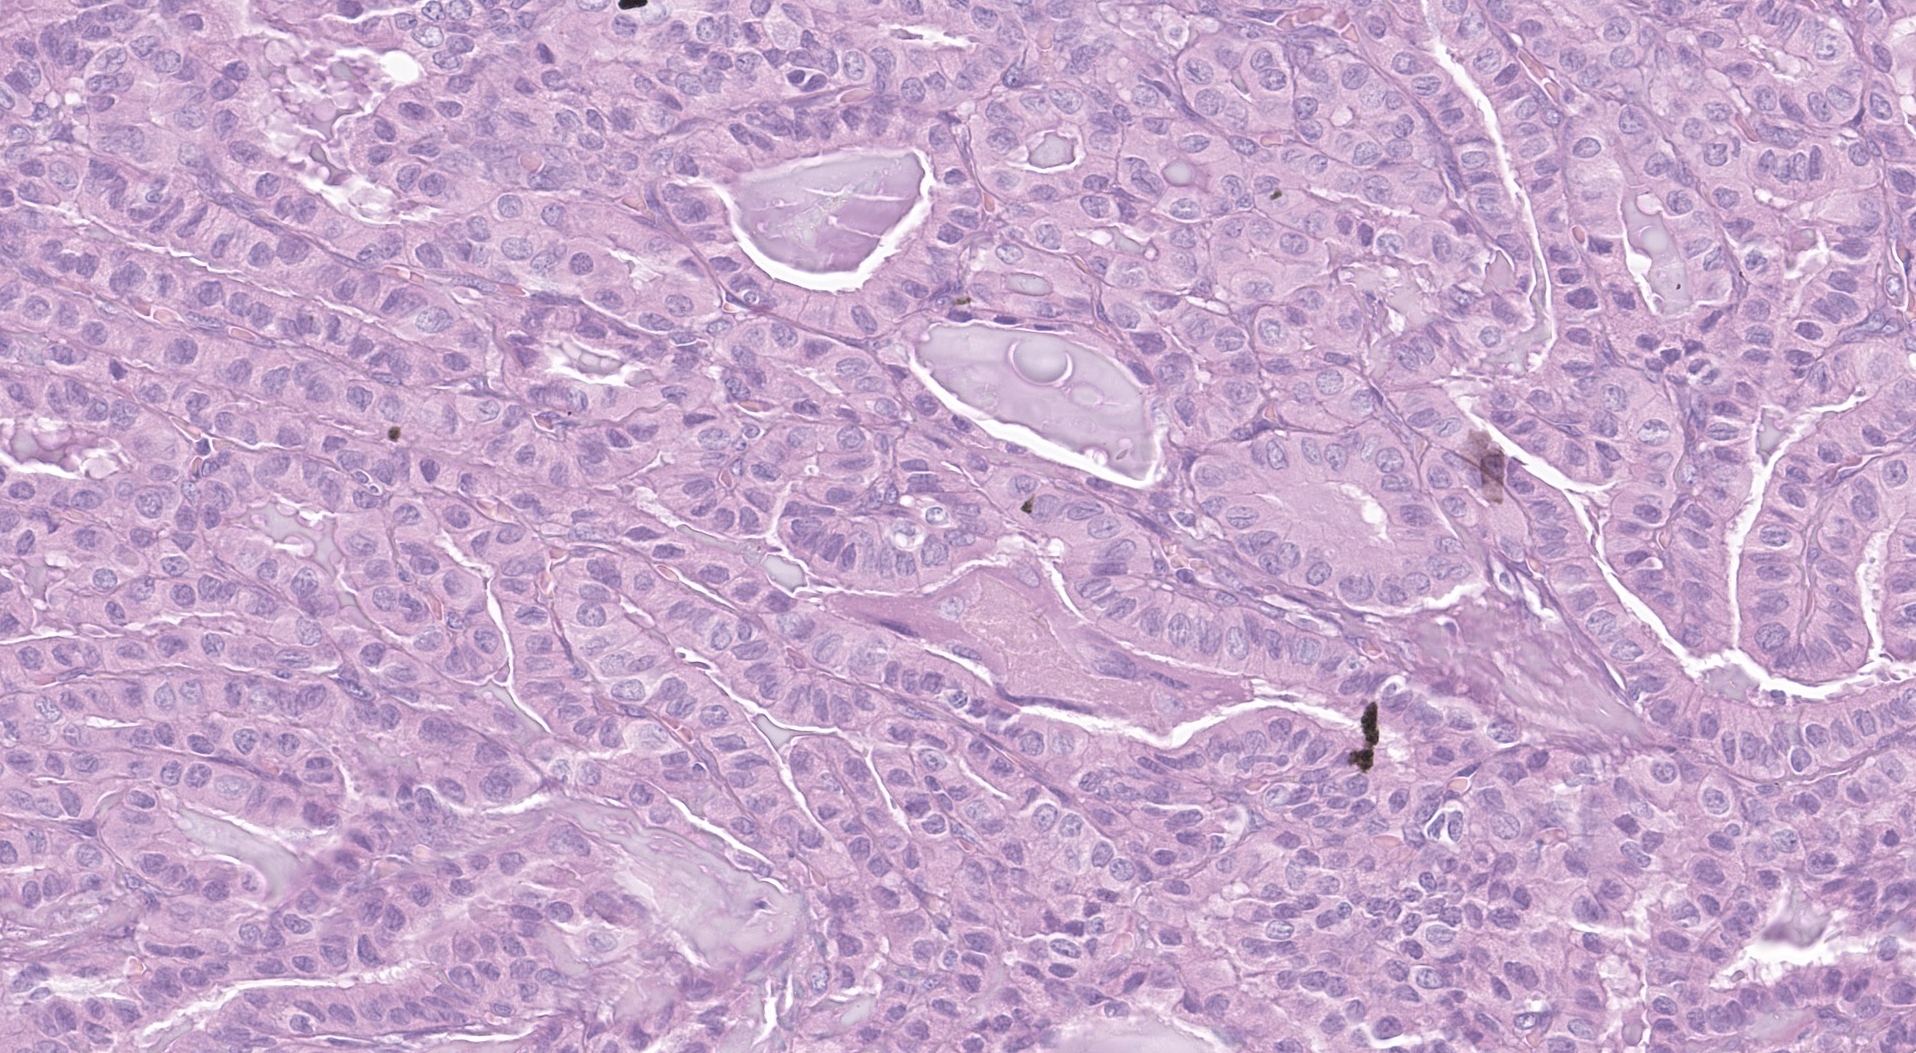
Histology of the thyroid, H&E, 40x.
The tissue shows features of papillary thyroid carcinoma.